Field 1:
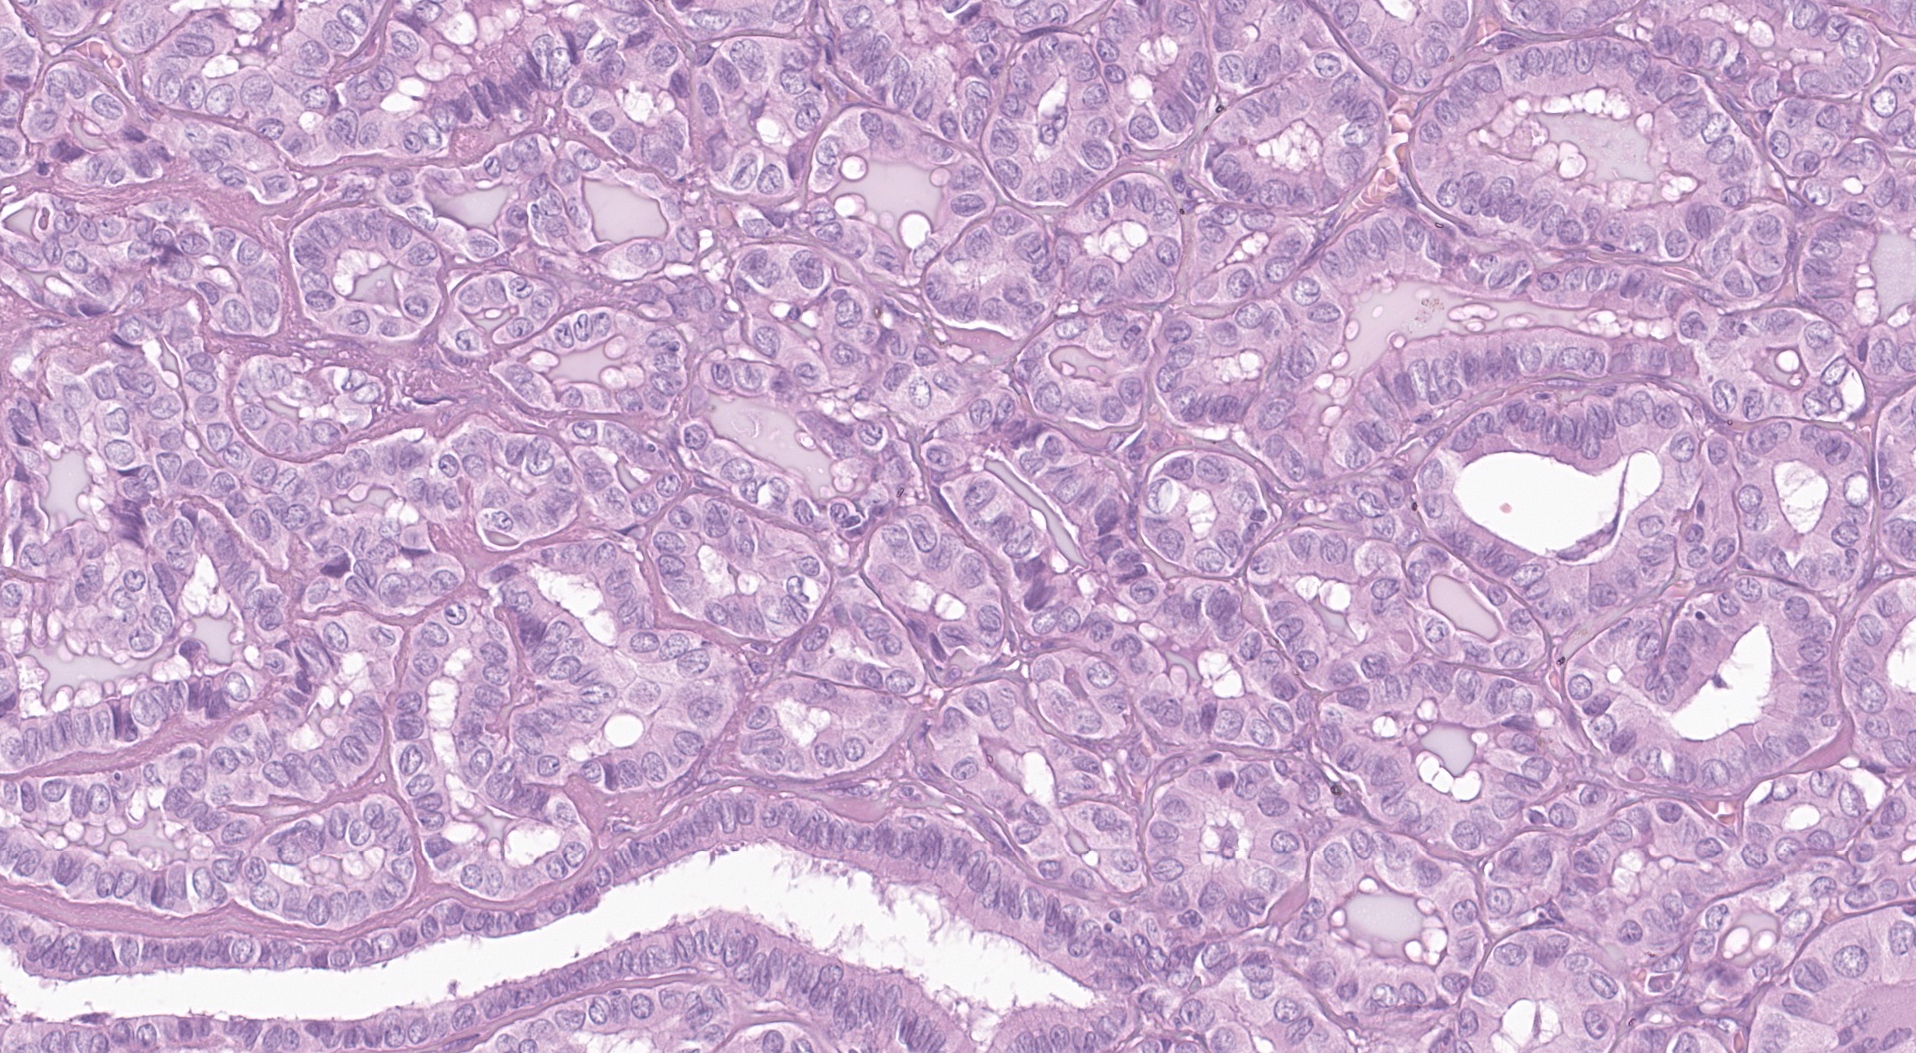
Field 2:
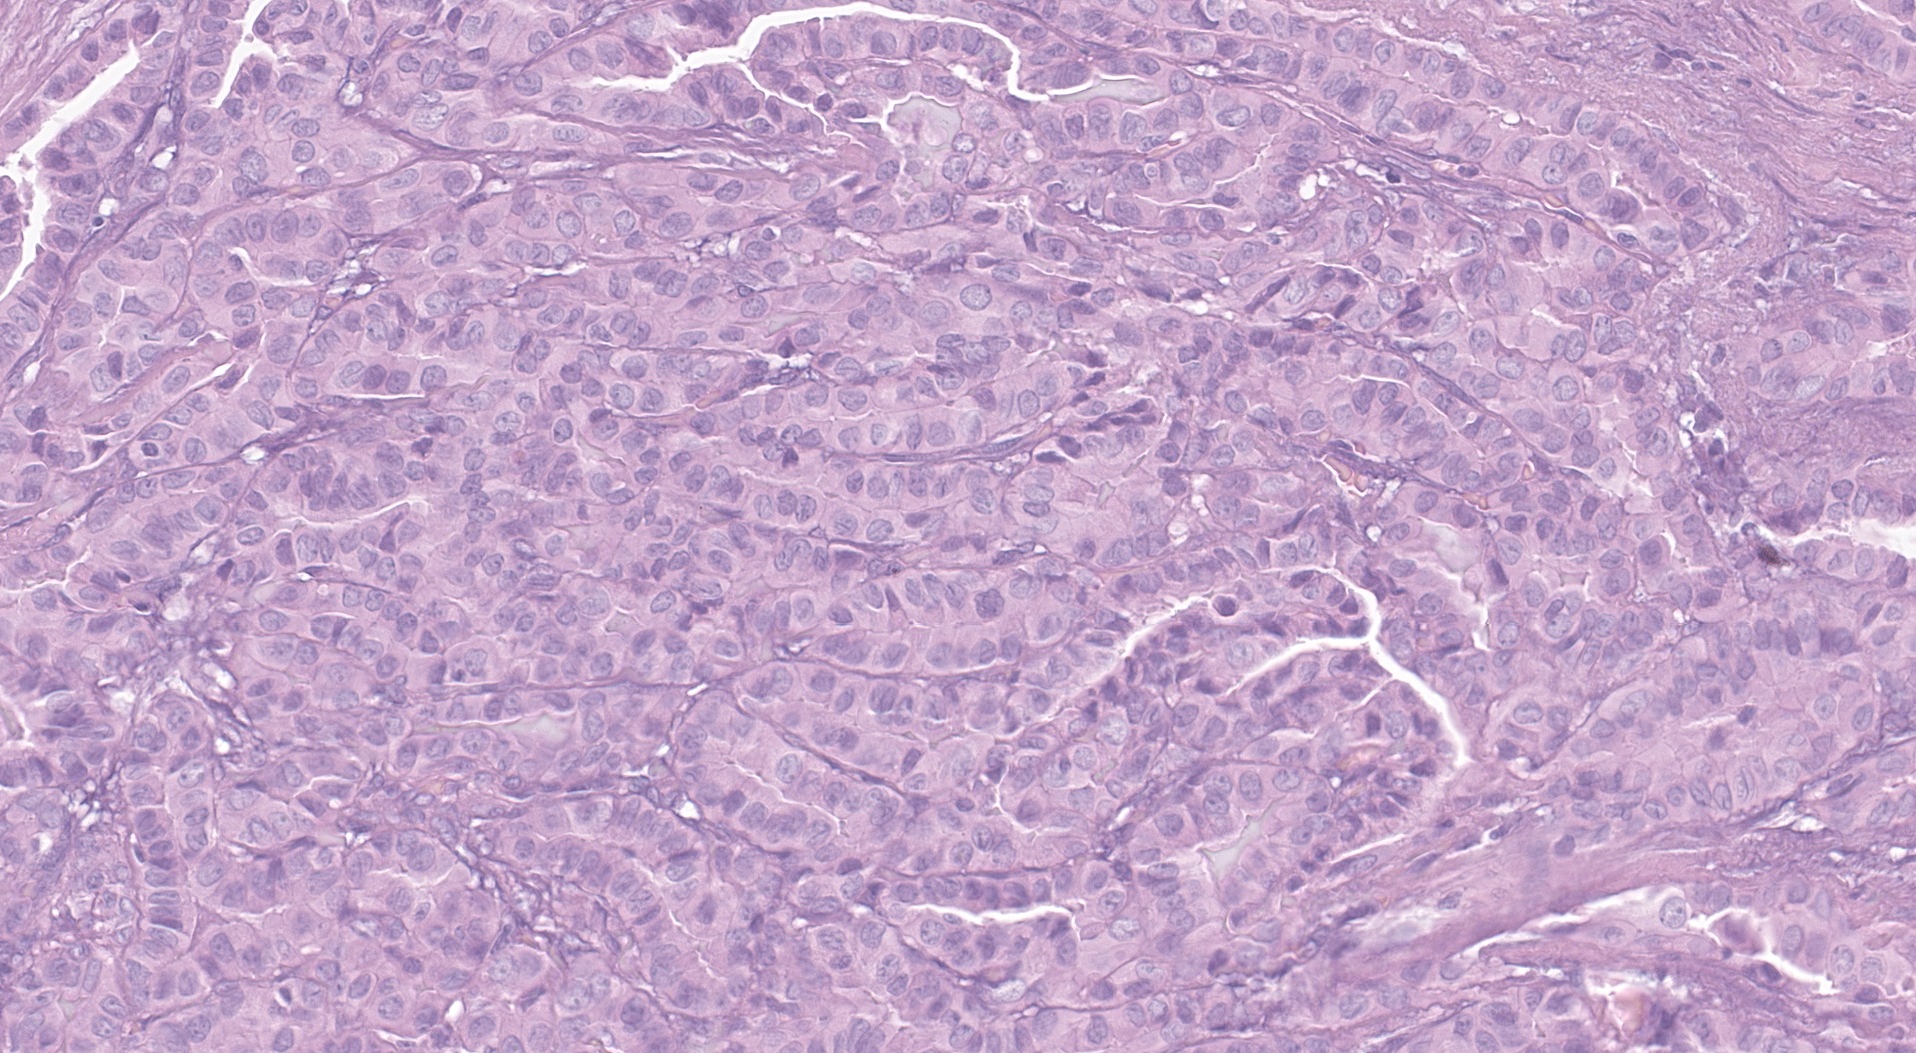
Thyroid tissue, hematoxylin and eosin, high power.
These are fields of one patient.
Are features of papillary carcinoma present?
Yes. The appearance is that of papillary thyroid carcinoma.